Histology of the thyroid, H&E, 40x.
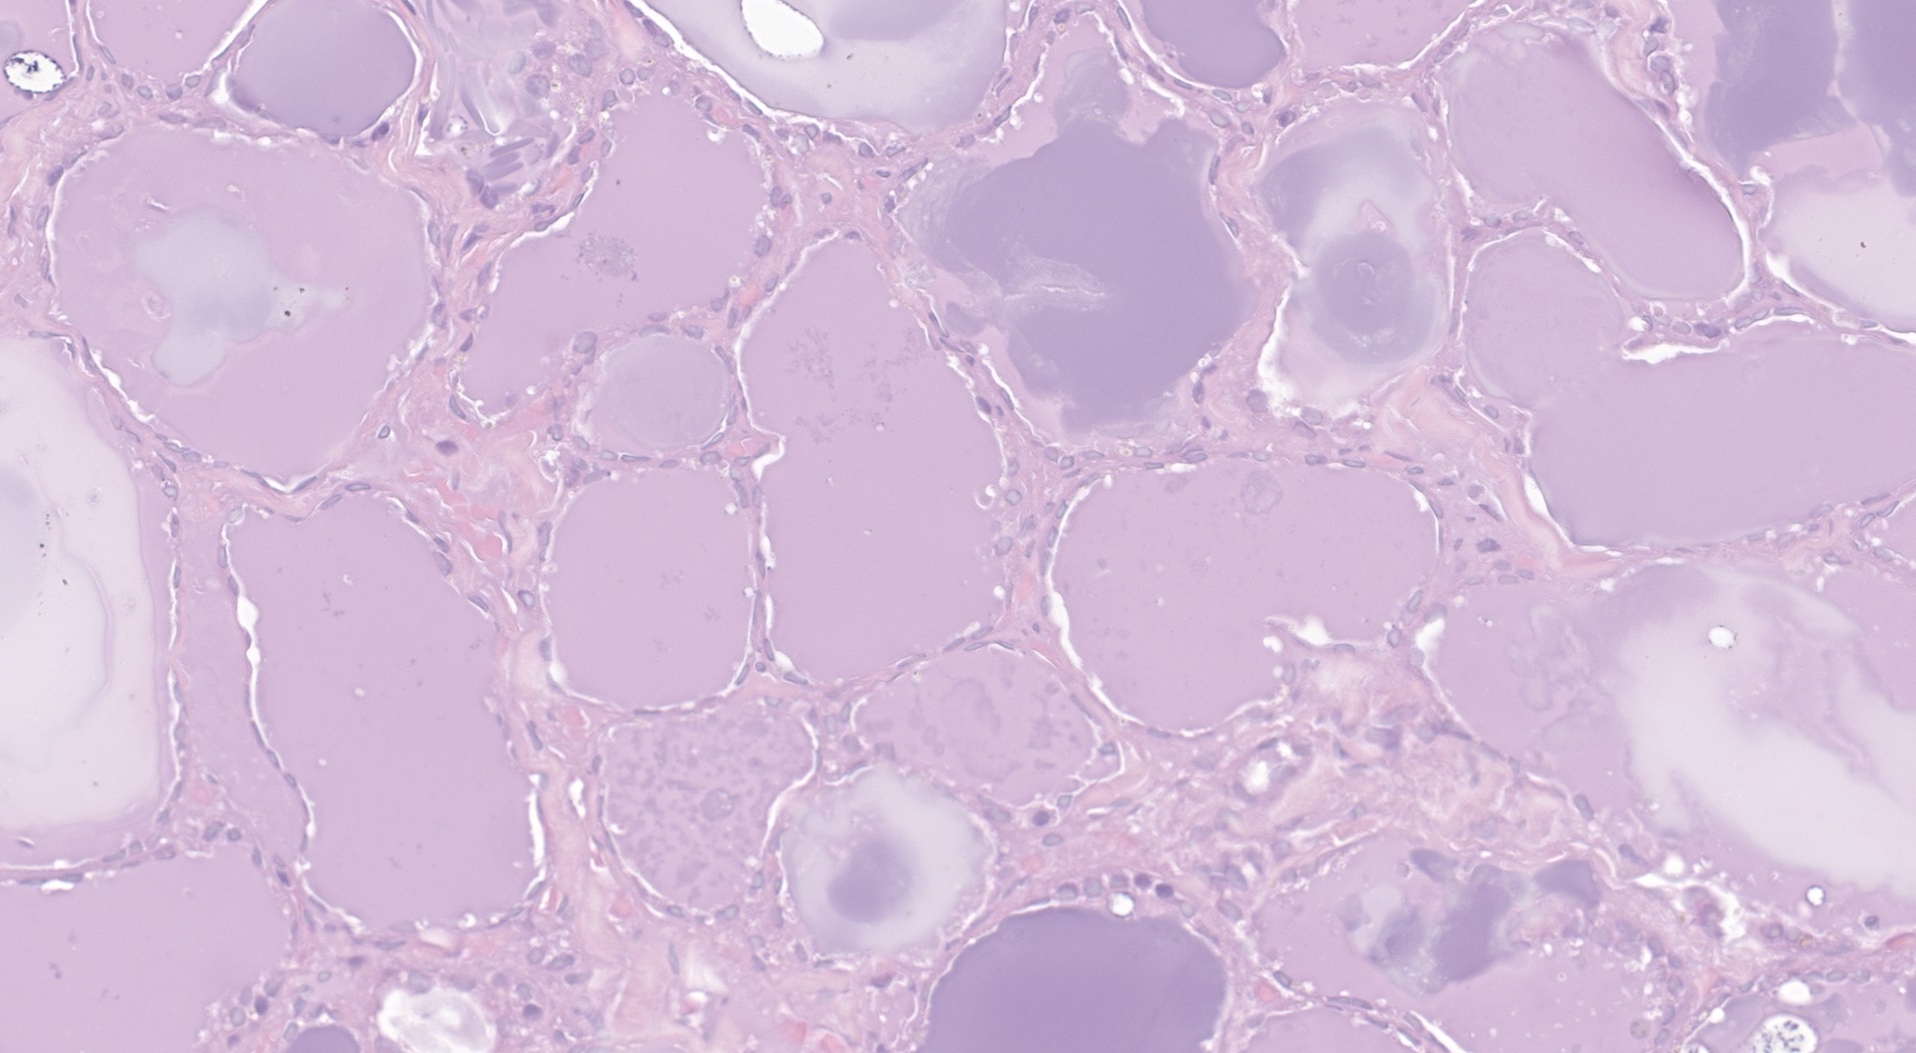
This thyroid tissue does not look like papillary carcinoma.